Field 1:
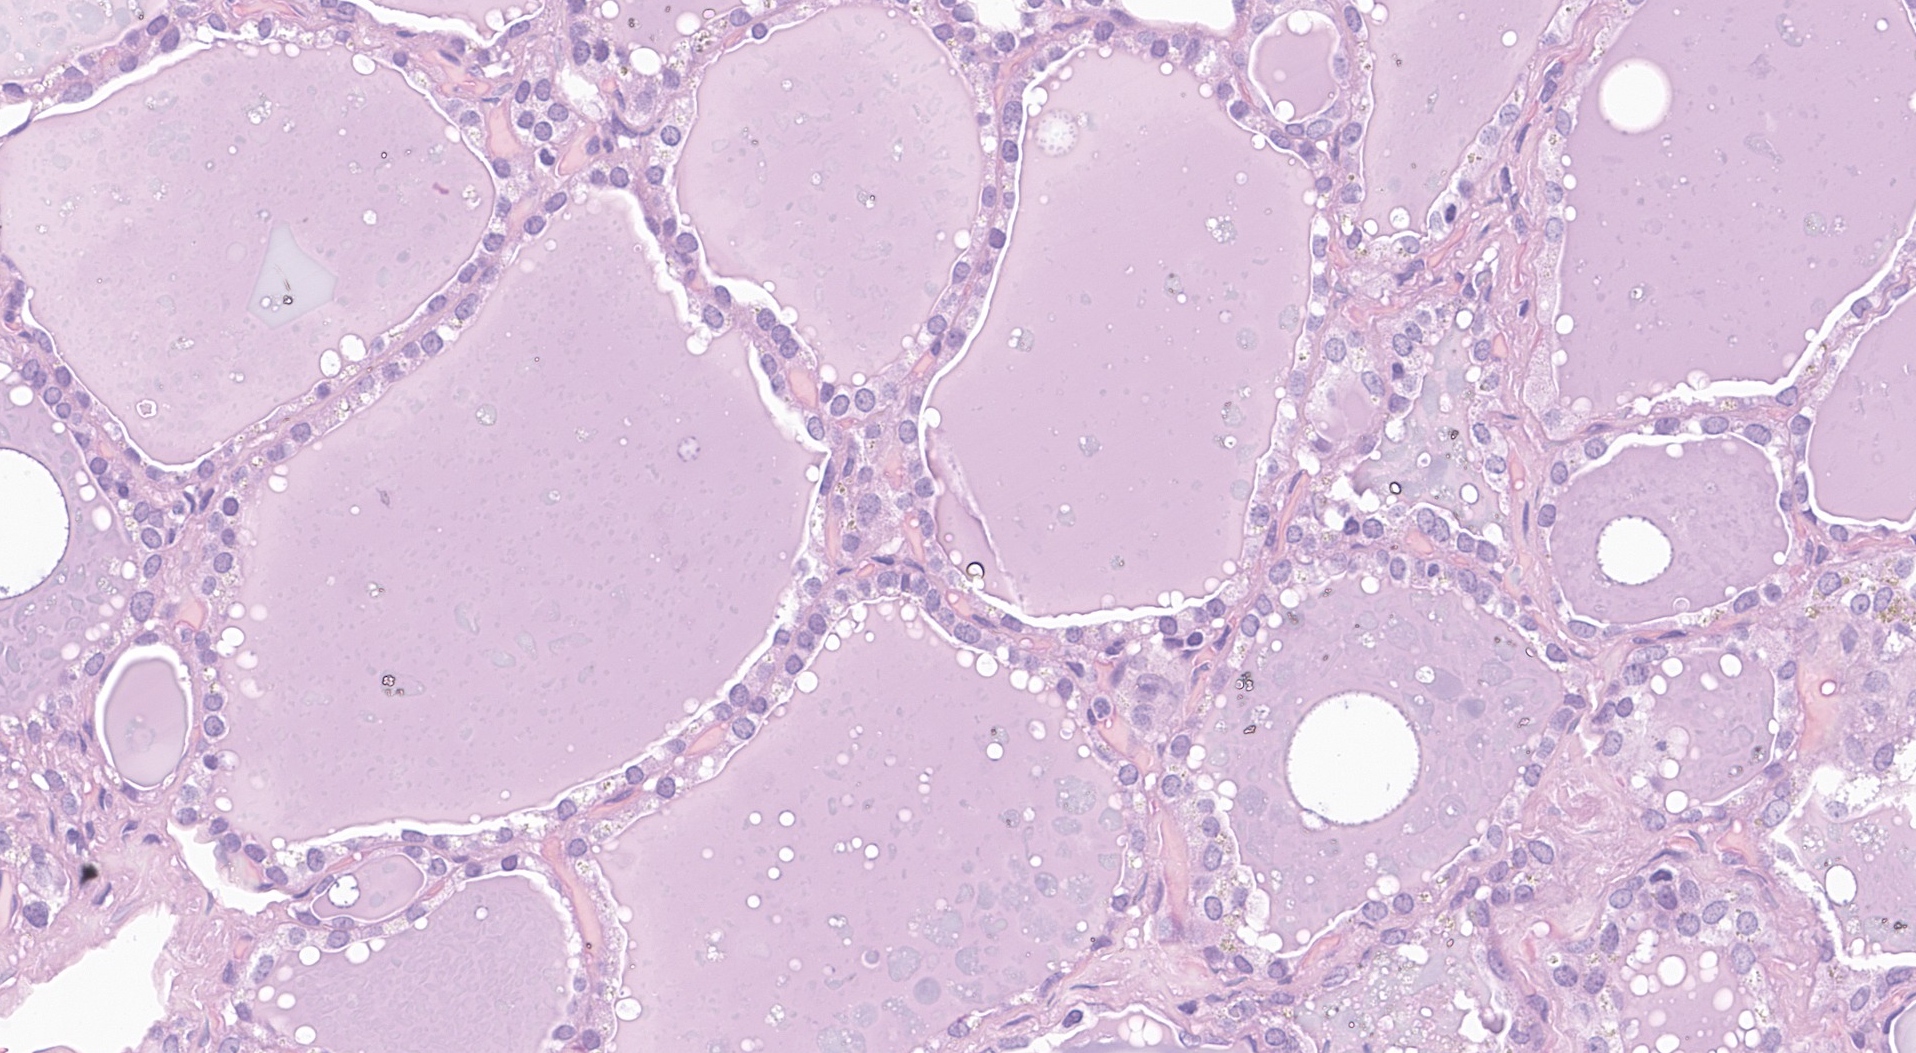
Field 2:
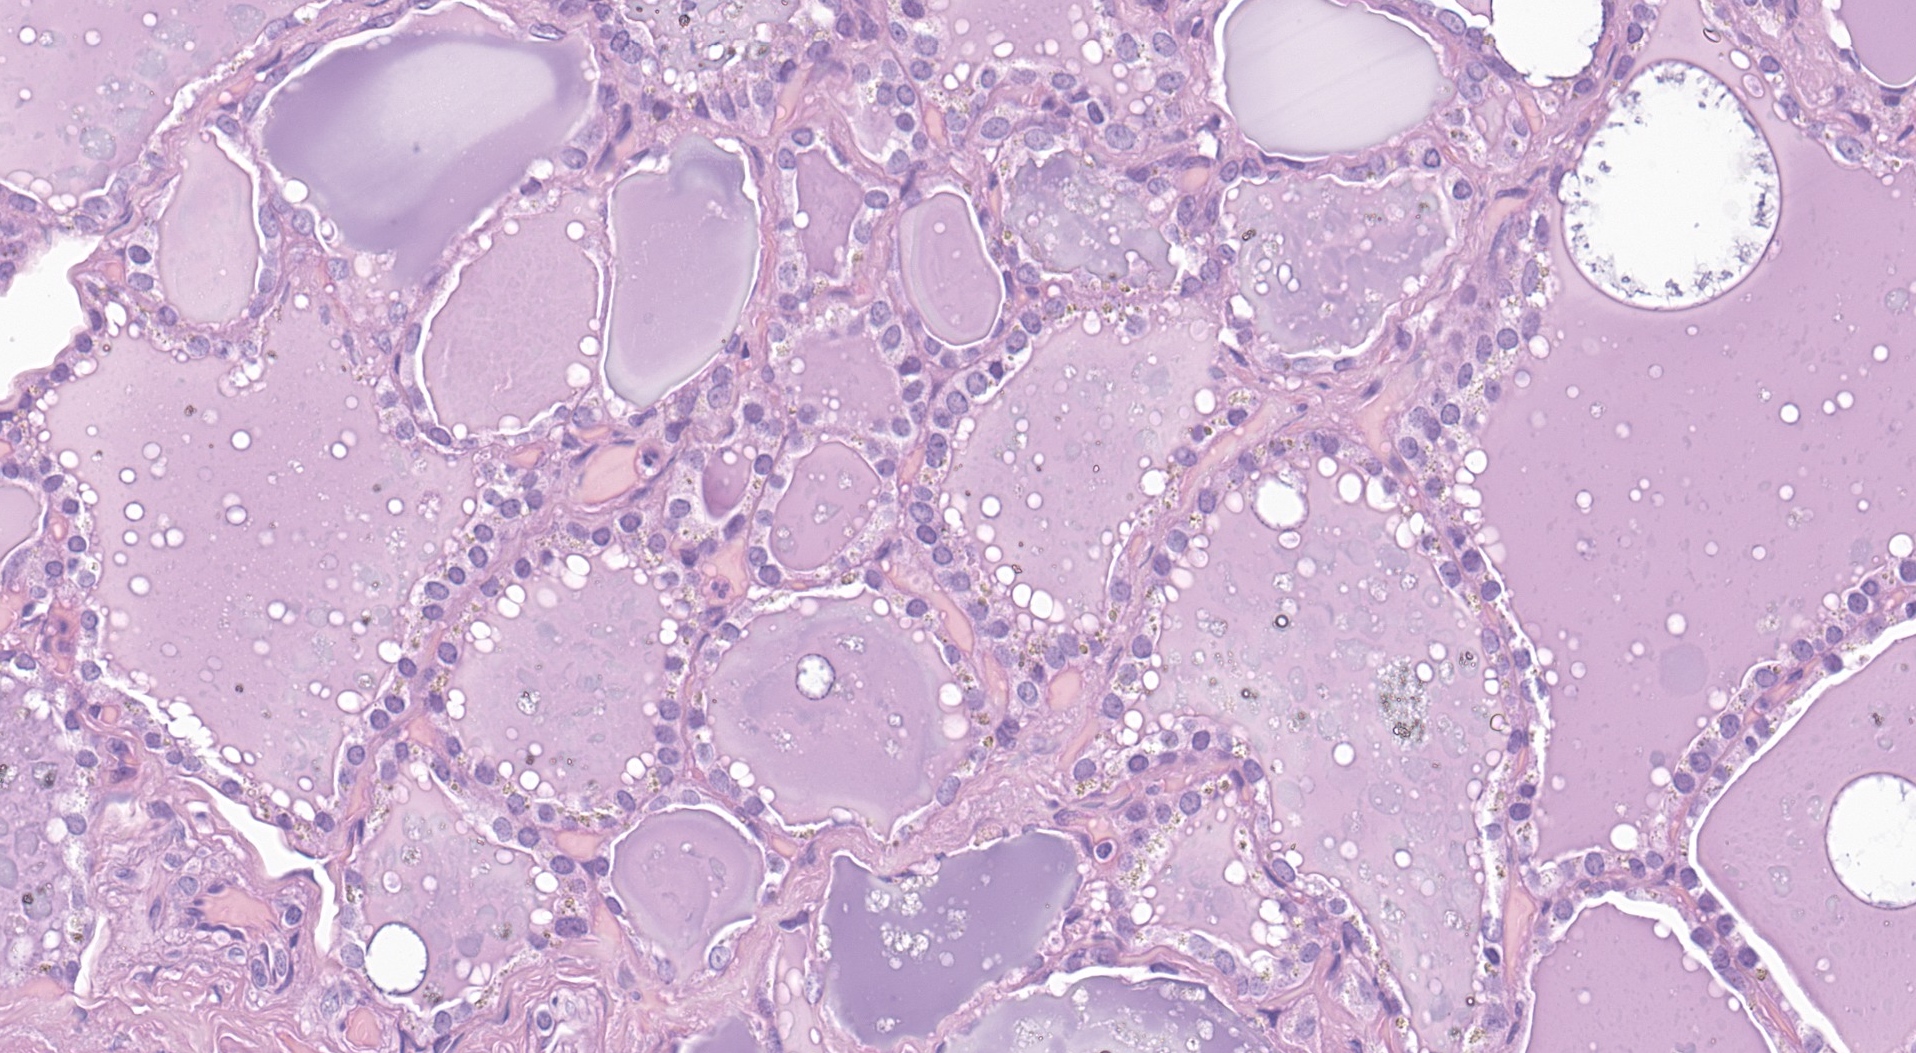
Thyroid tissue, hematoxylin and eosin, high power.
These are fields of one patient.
Features of papillary thyroid carcinoma are not seen.